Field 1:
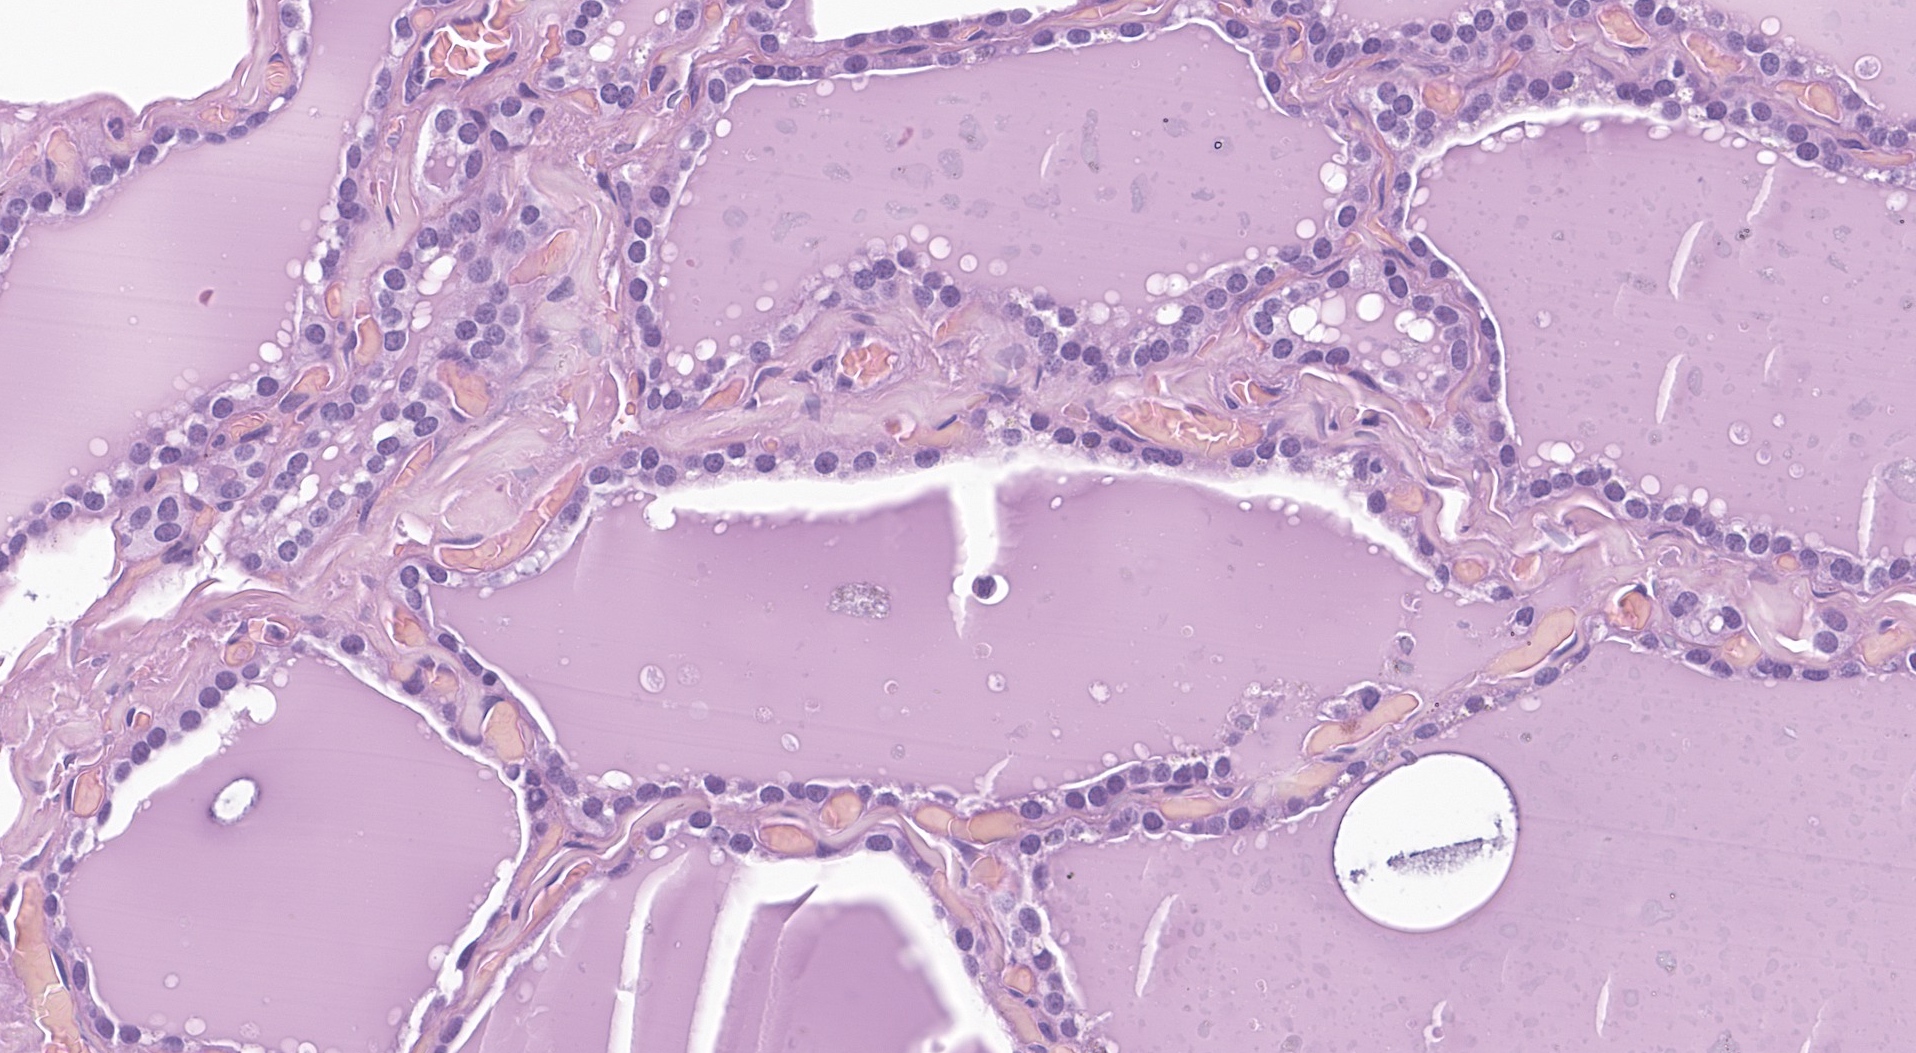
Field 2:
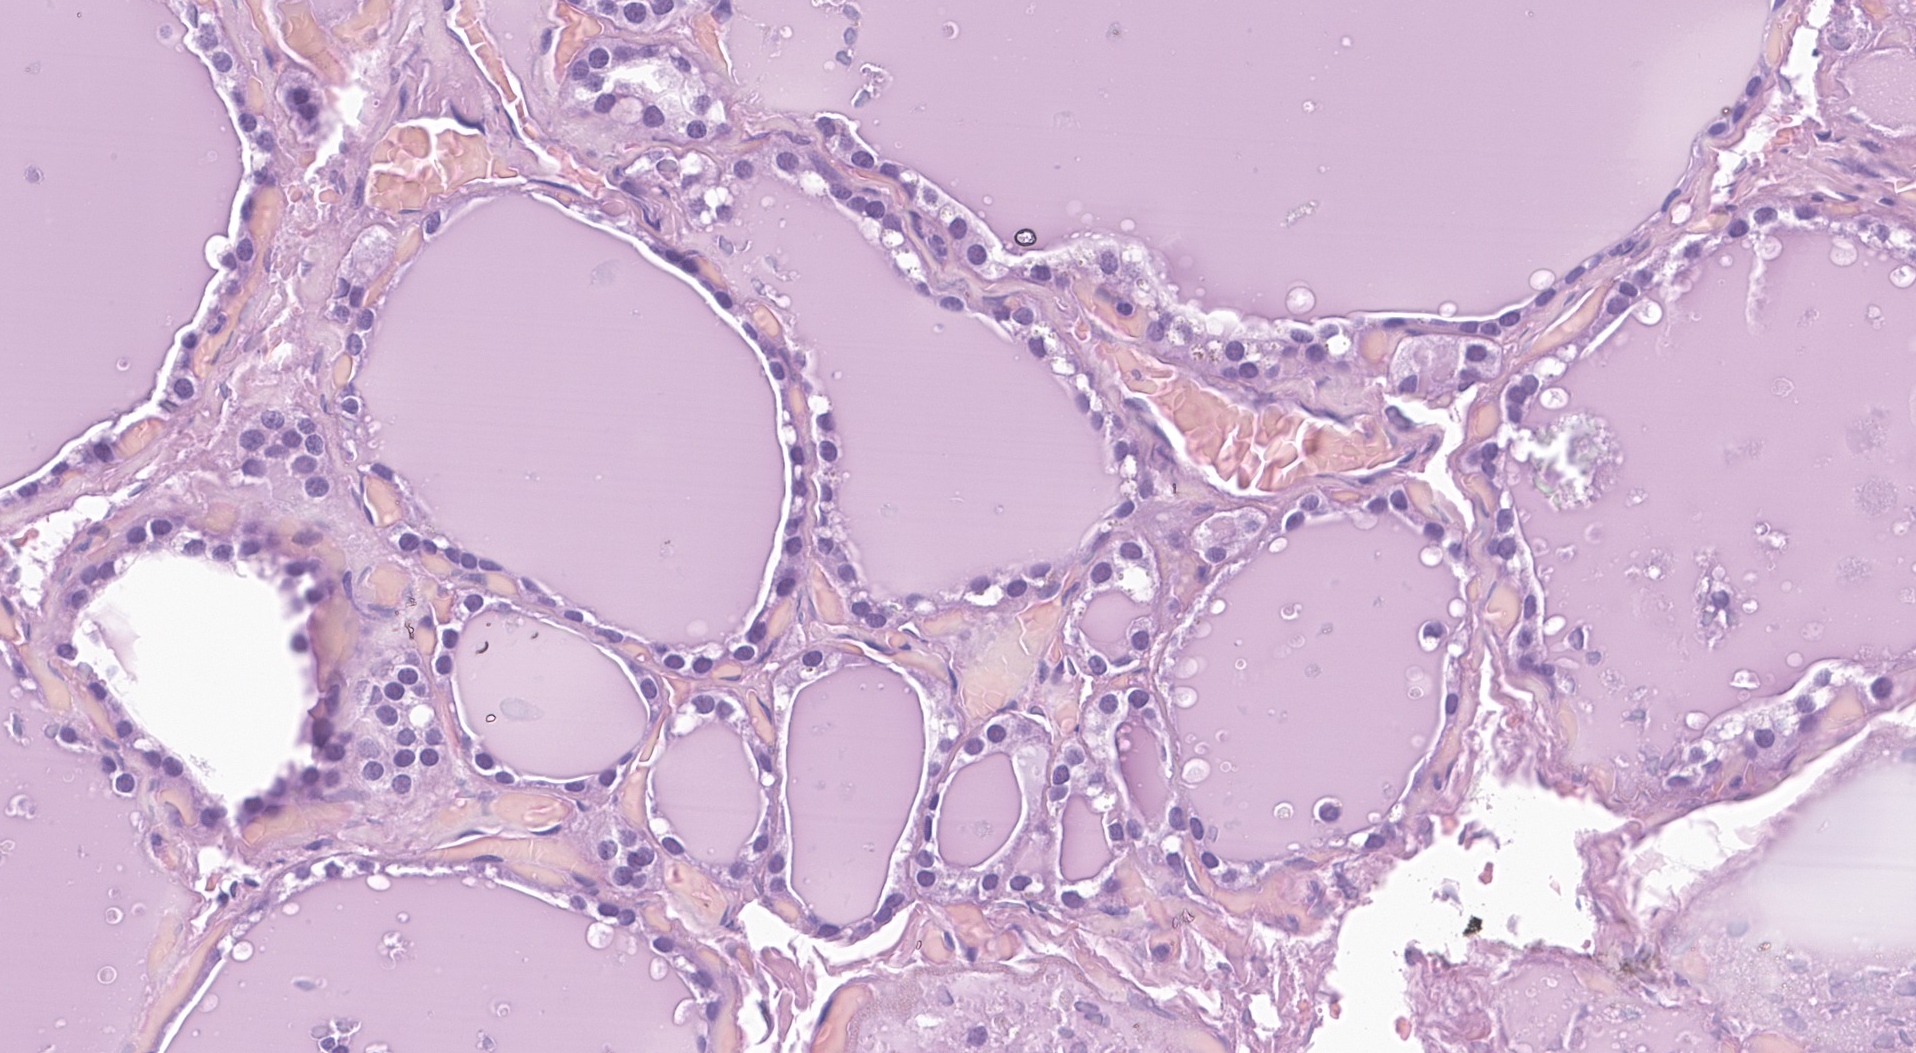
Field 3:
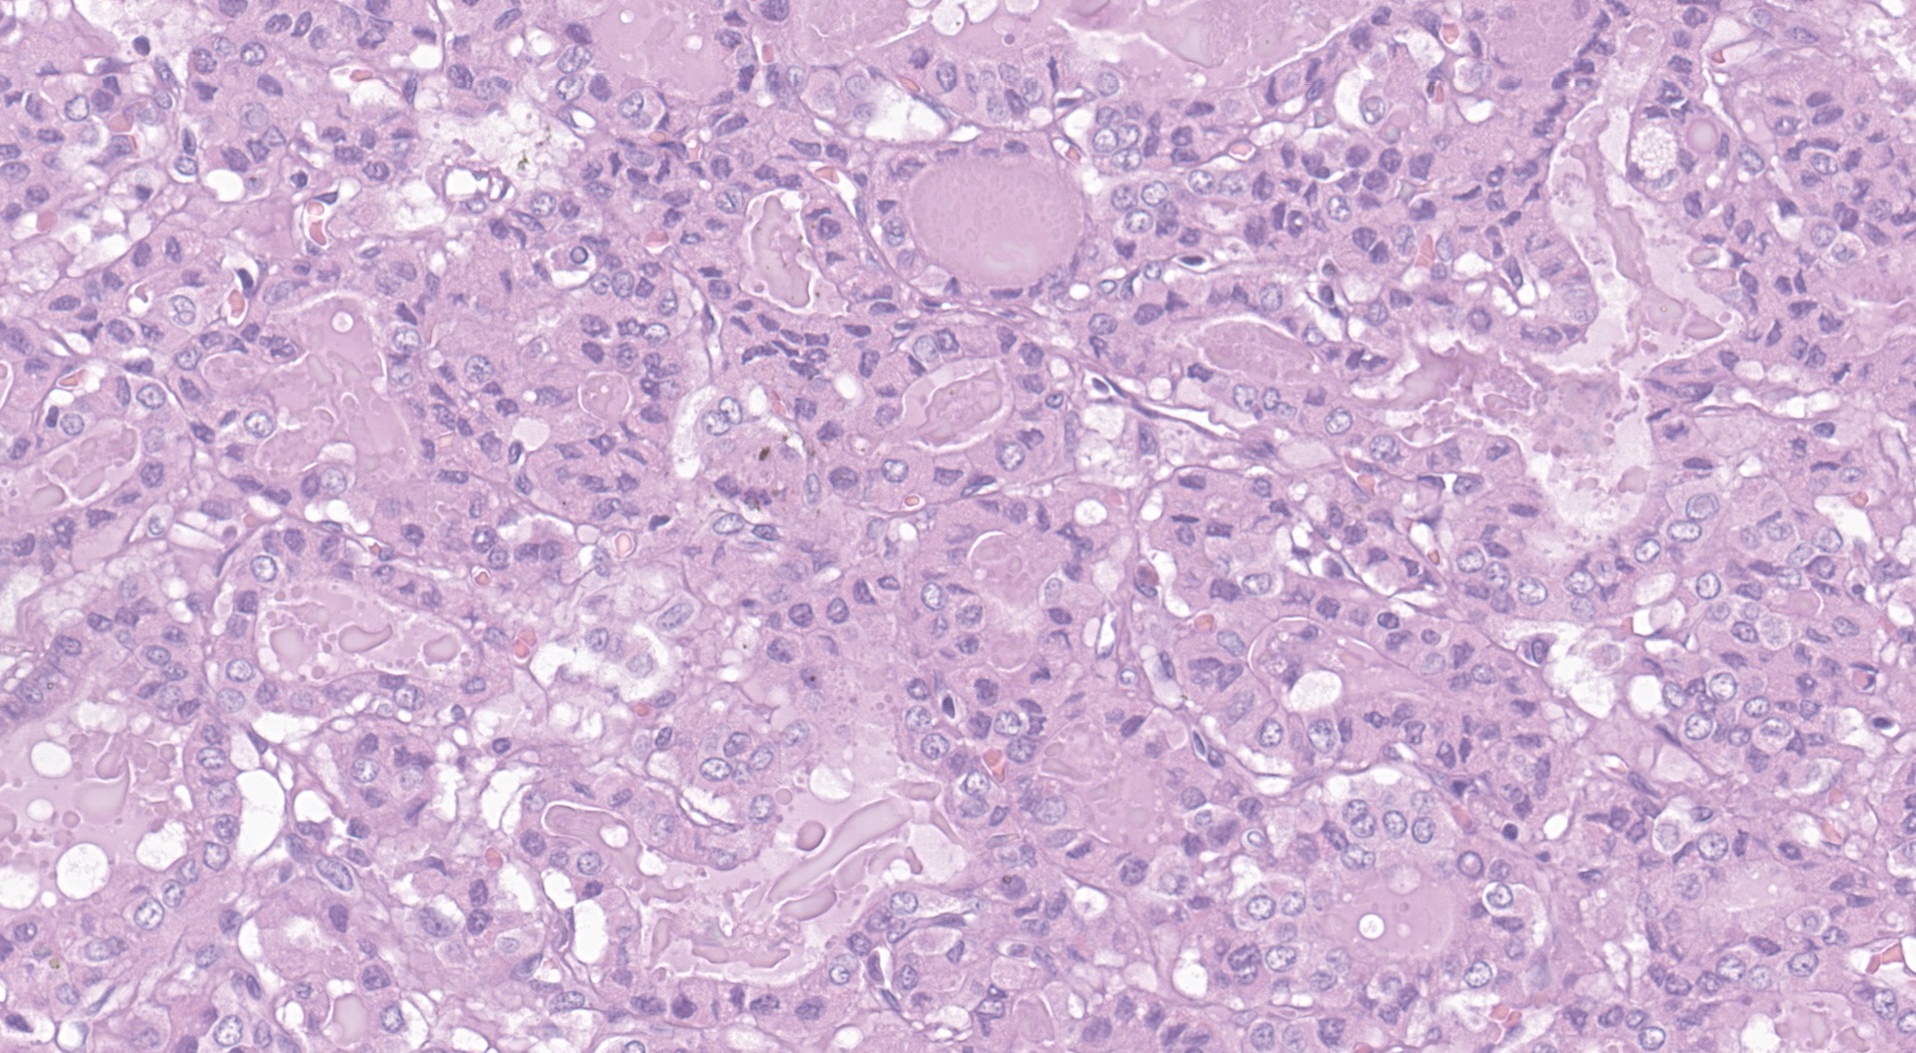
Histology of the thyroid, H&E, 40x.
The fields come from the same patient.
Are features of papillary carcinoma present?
Field 1: no sign of papillary carcinoma.
Field 2: no sign of papillary carcinoma.
Field 3: consistent with papillary carcinoma.